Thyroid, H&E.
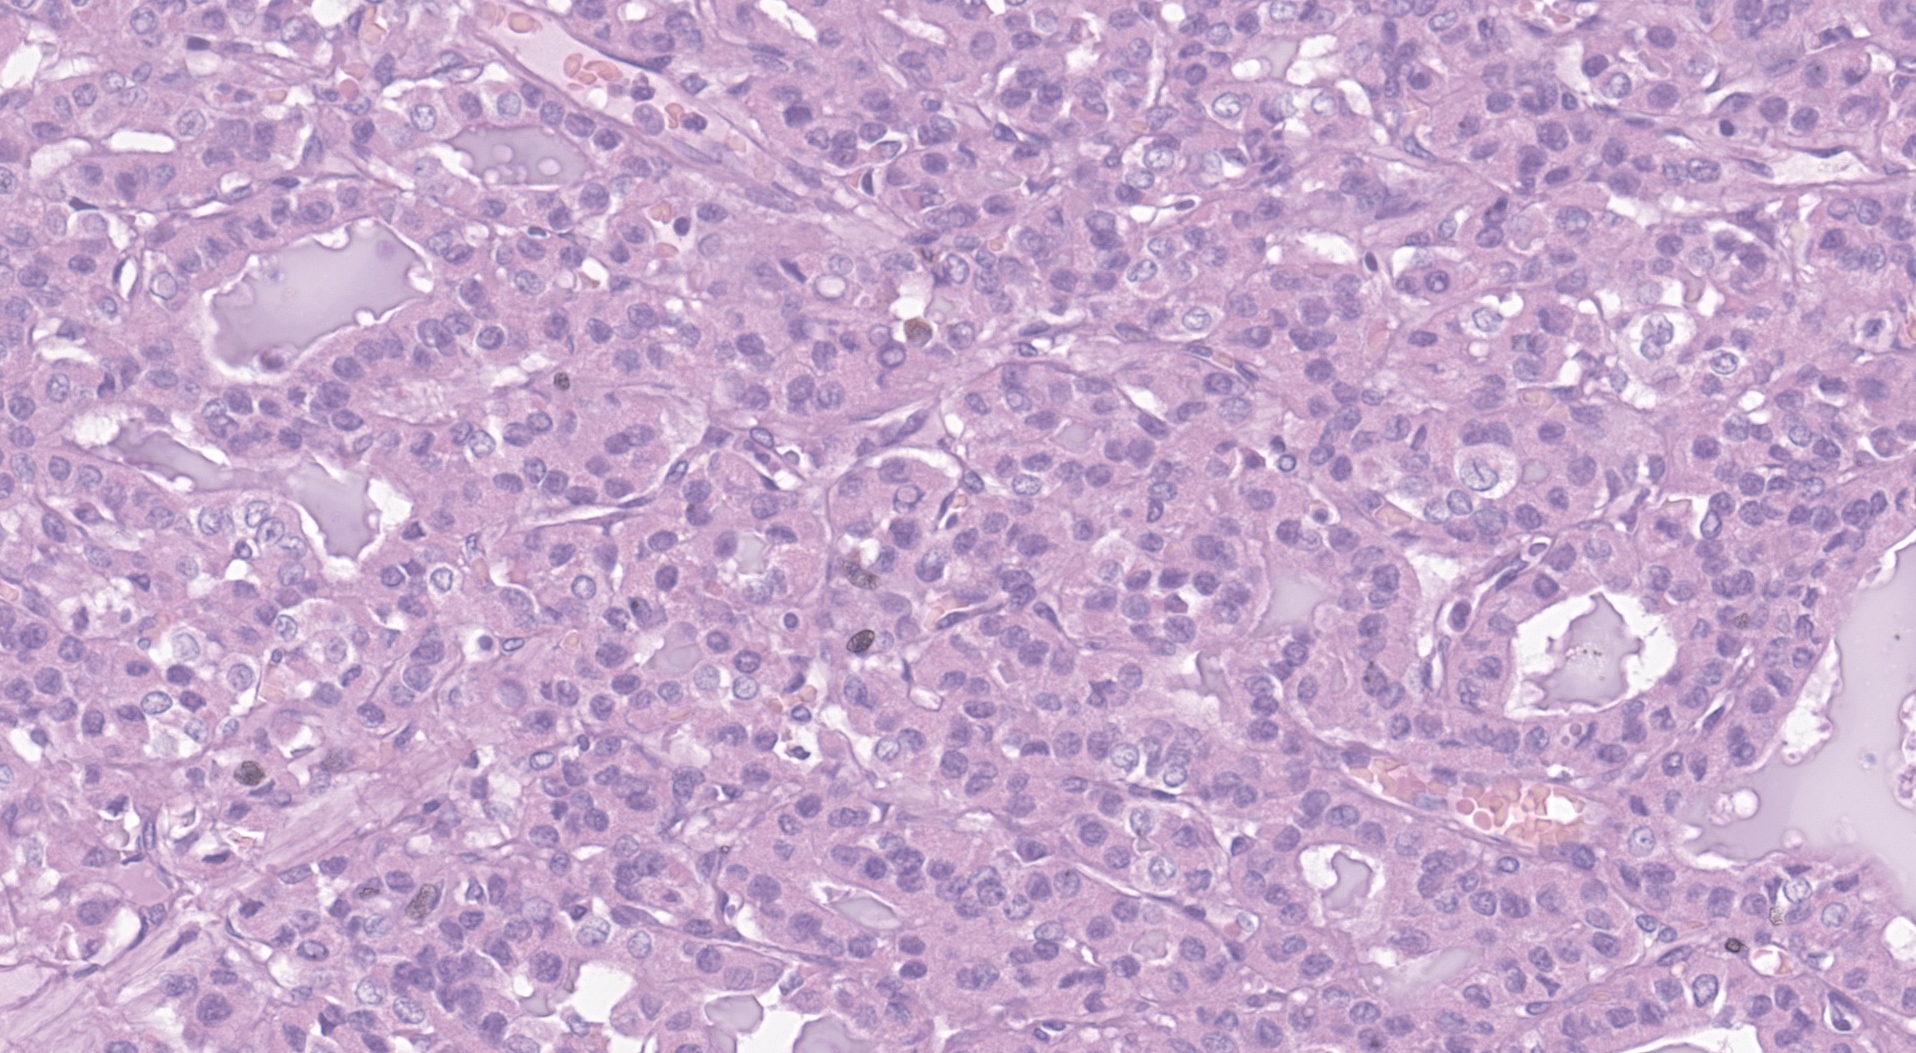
The appearance is that of papillary thyroid carcinoma.